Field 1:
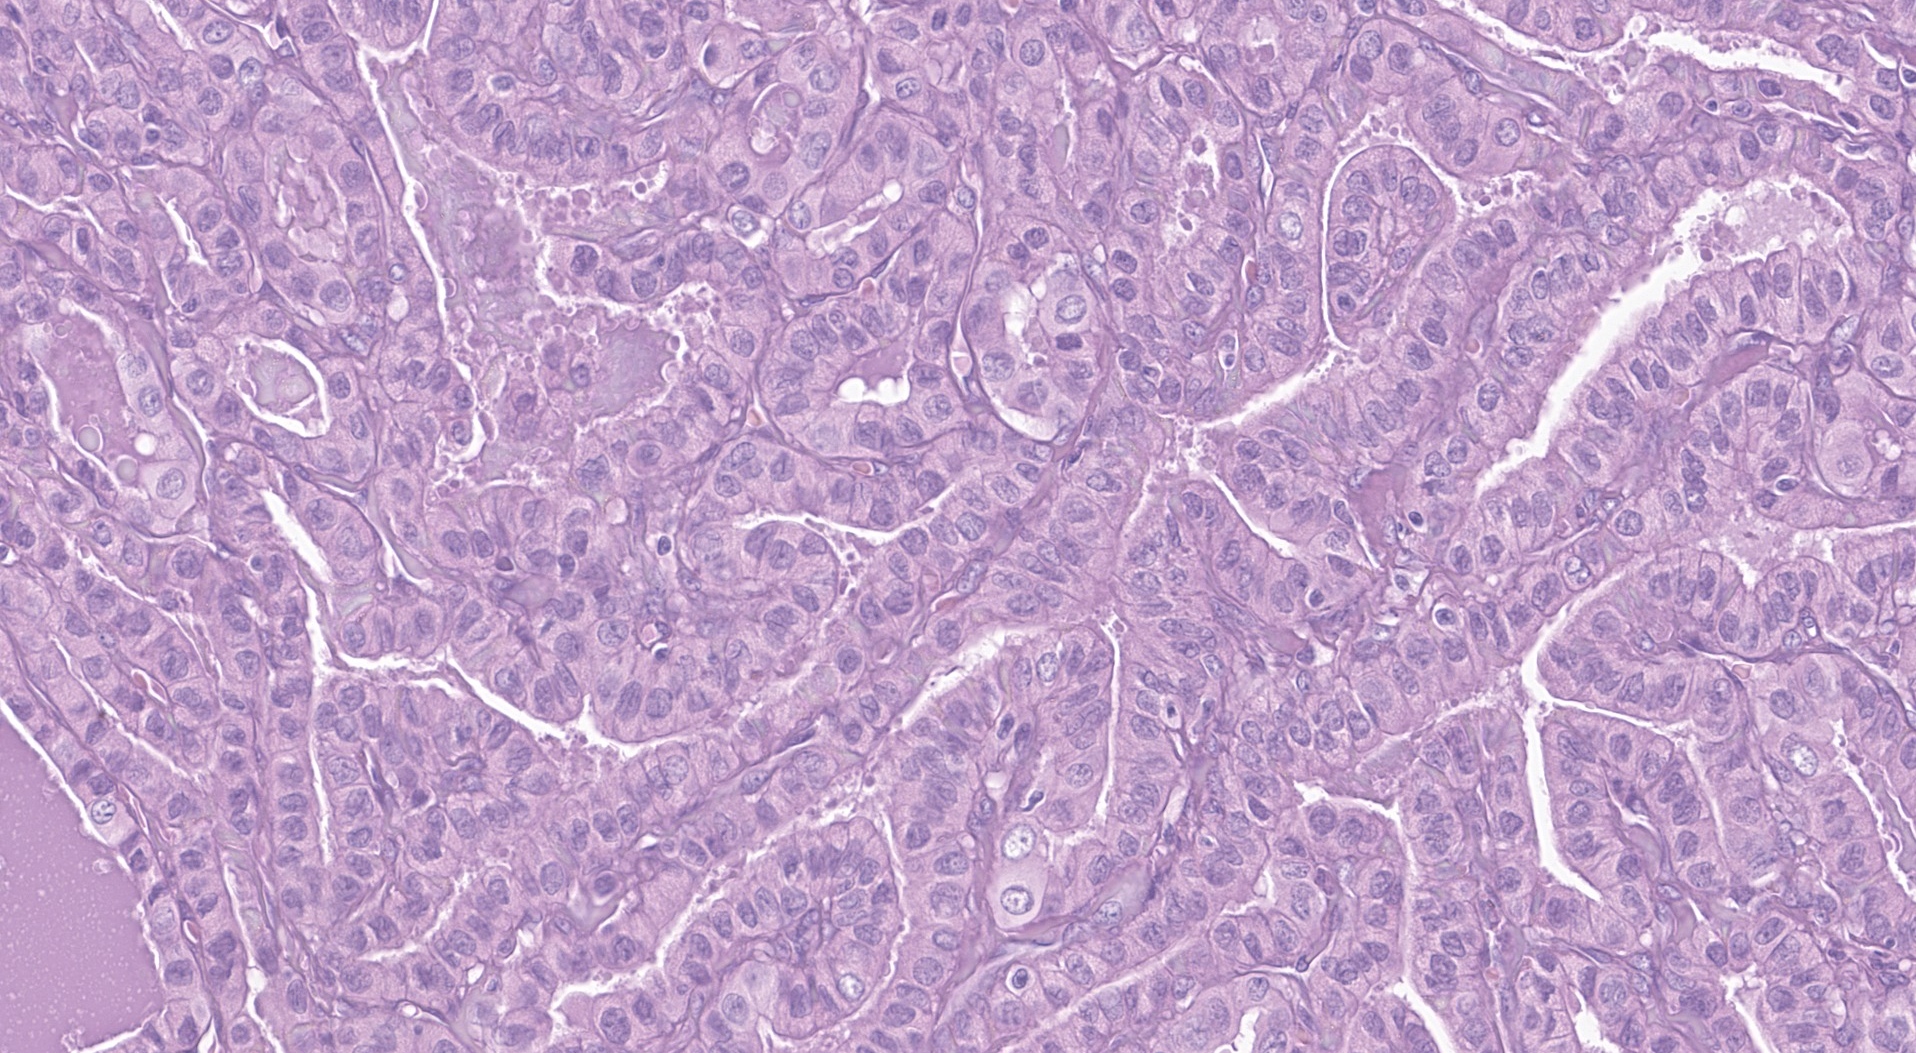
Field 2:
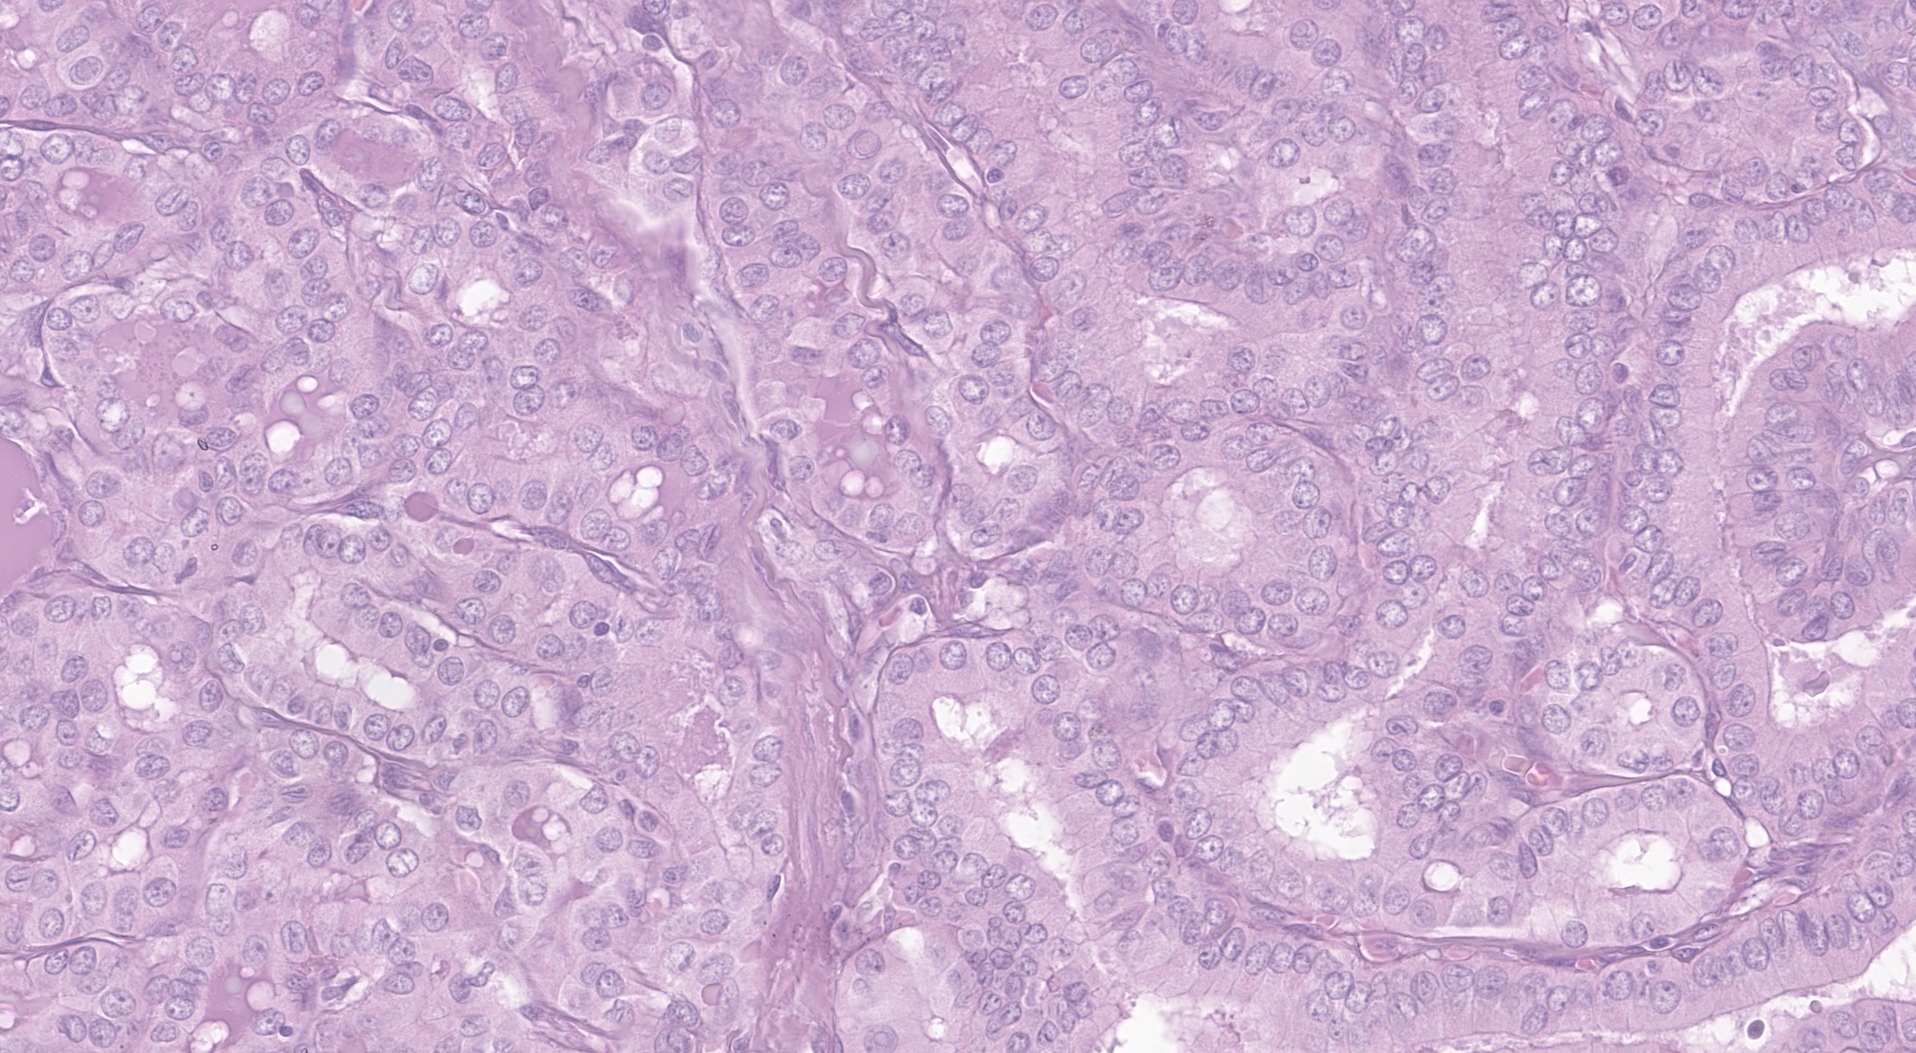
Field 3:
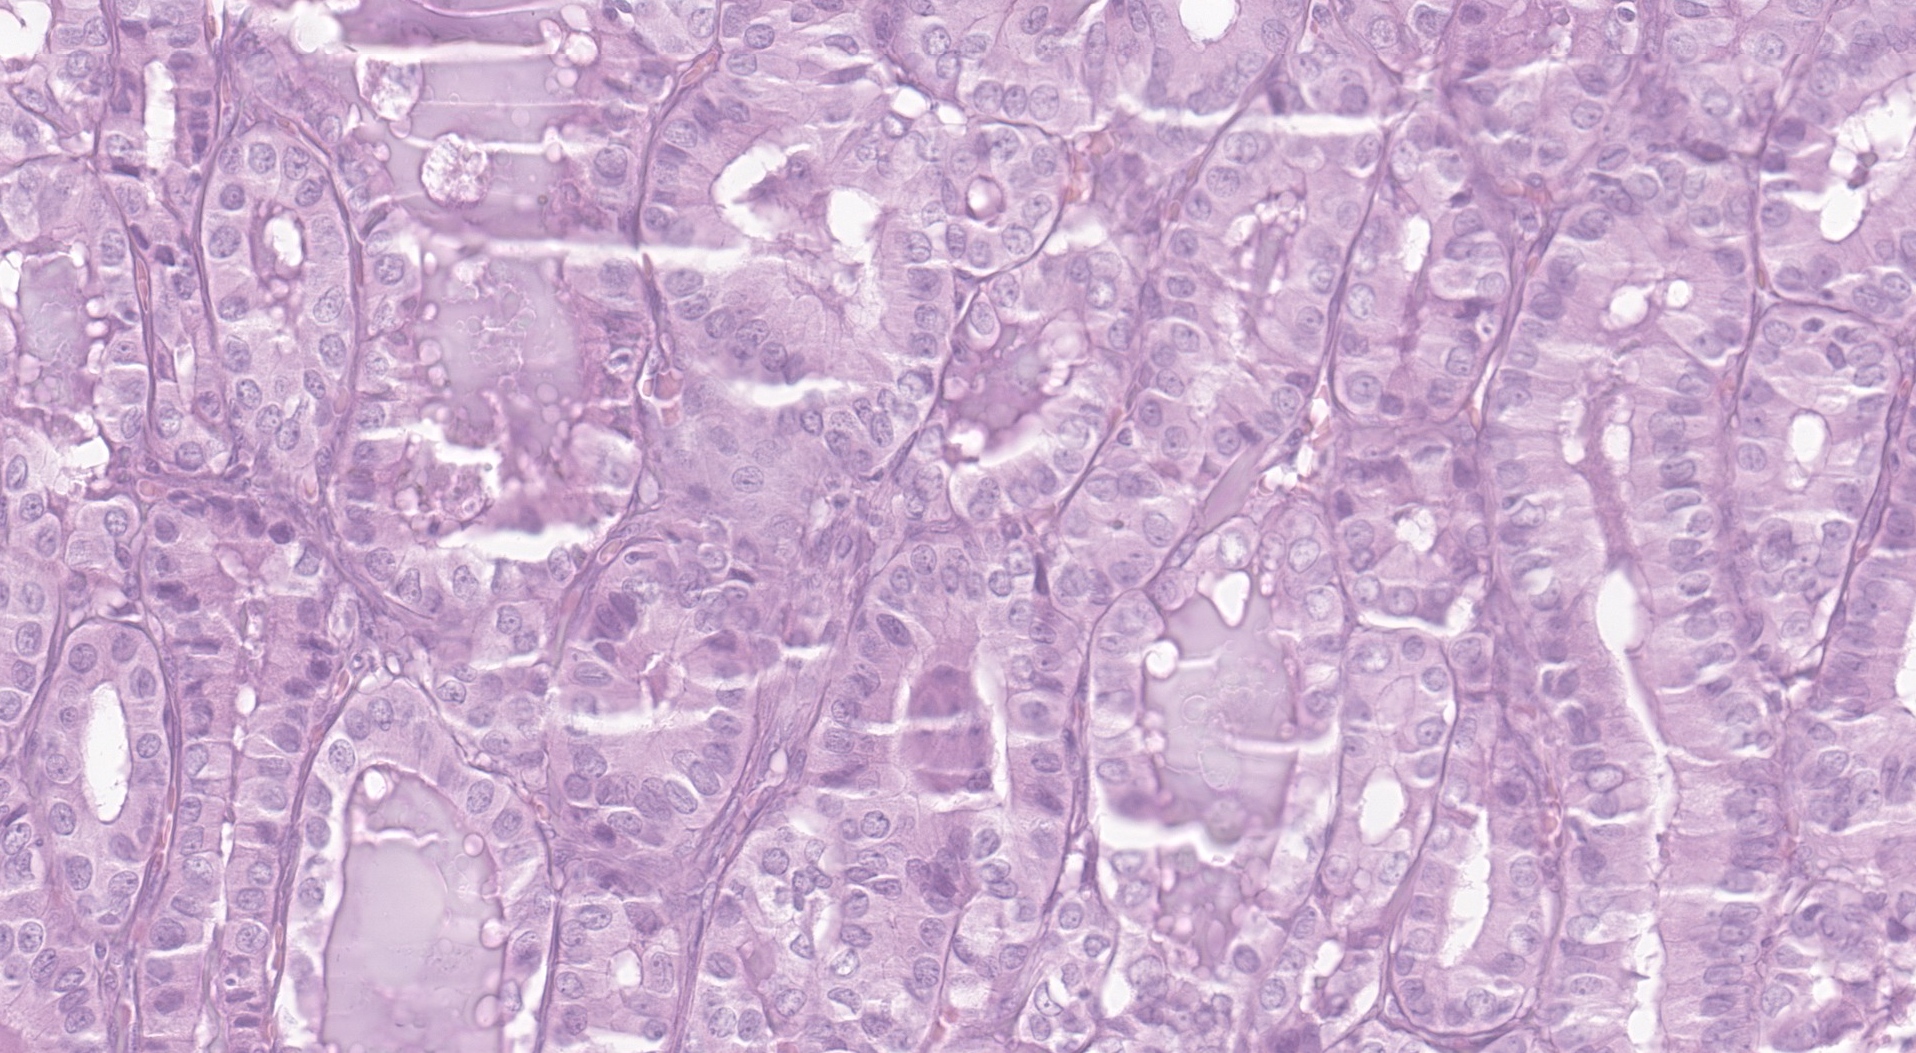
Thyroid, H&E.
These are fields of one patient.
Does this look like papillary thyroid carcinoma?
Yes. The appearance is that of papillary thyroid carcinoma.